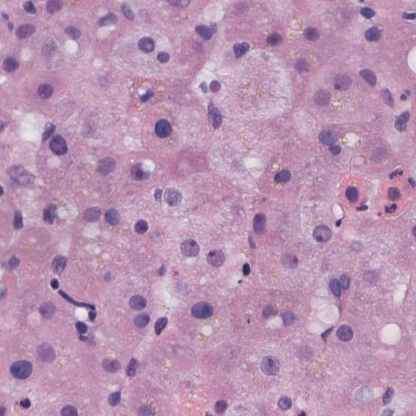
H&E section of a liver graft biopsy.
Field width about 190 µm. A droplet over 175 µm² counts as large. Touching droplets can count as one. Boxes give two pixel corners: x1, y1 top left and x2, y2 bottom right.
Fat droplets take up about 1.3% of the tissue in this field, only small droplets, about 15 in all.